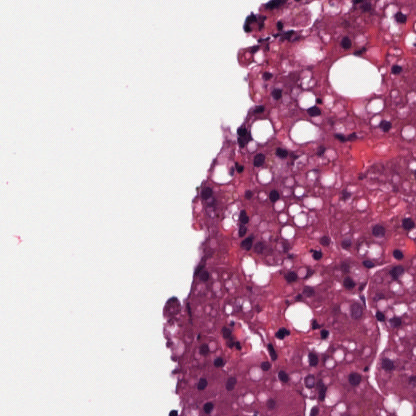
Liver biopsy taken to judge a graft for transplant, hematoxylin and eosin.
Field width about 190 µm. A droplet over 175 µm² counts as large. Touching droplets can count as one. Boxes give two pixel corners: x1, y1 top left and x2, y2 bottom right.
Fat droplets take up about 7% of the tissue in this field, mostly small droplets by area: 1 large droplet (about 1.7% of the tissue) and about 55 small droplets.
The large droplet:
x1=332 y1=57 x2=380 y2=95